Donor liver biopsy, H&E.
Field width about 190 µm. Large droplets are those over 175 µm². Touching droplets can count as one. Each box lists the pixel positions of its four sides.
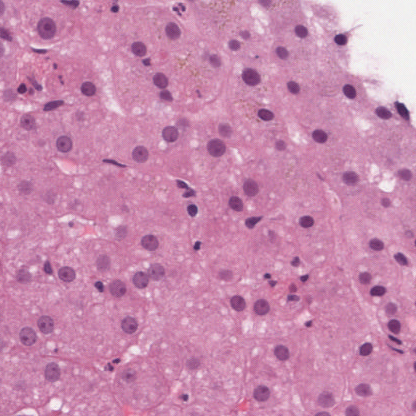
Fat droplets take up under 0.5% of the tissue in this field, only small droplets, 12 in all.